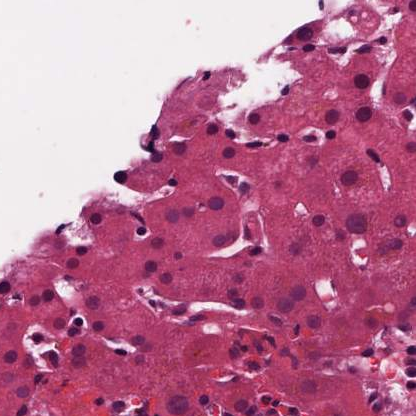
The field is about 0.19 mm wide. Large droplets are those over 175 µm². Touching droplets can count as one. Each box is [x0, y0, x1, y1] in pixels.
Liver histology, H&E.
Fat droplets take up under 0.5% of the tissue in this field, only small droplets, 6 in all.